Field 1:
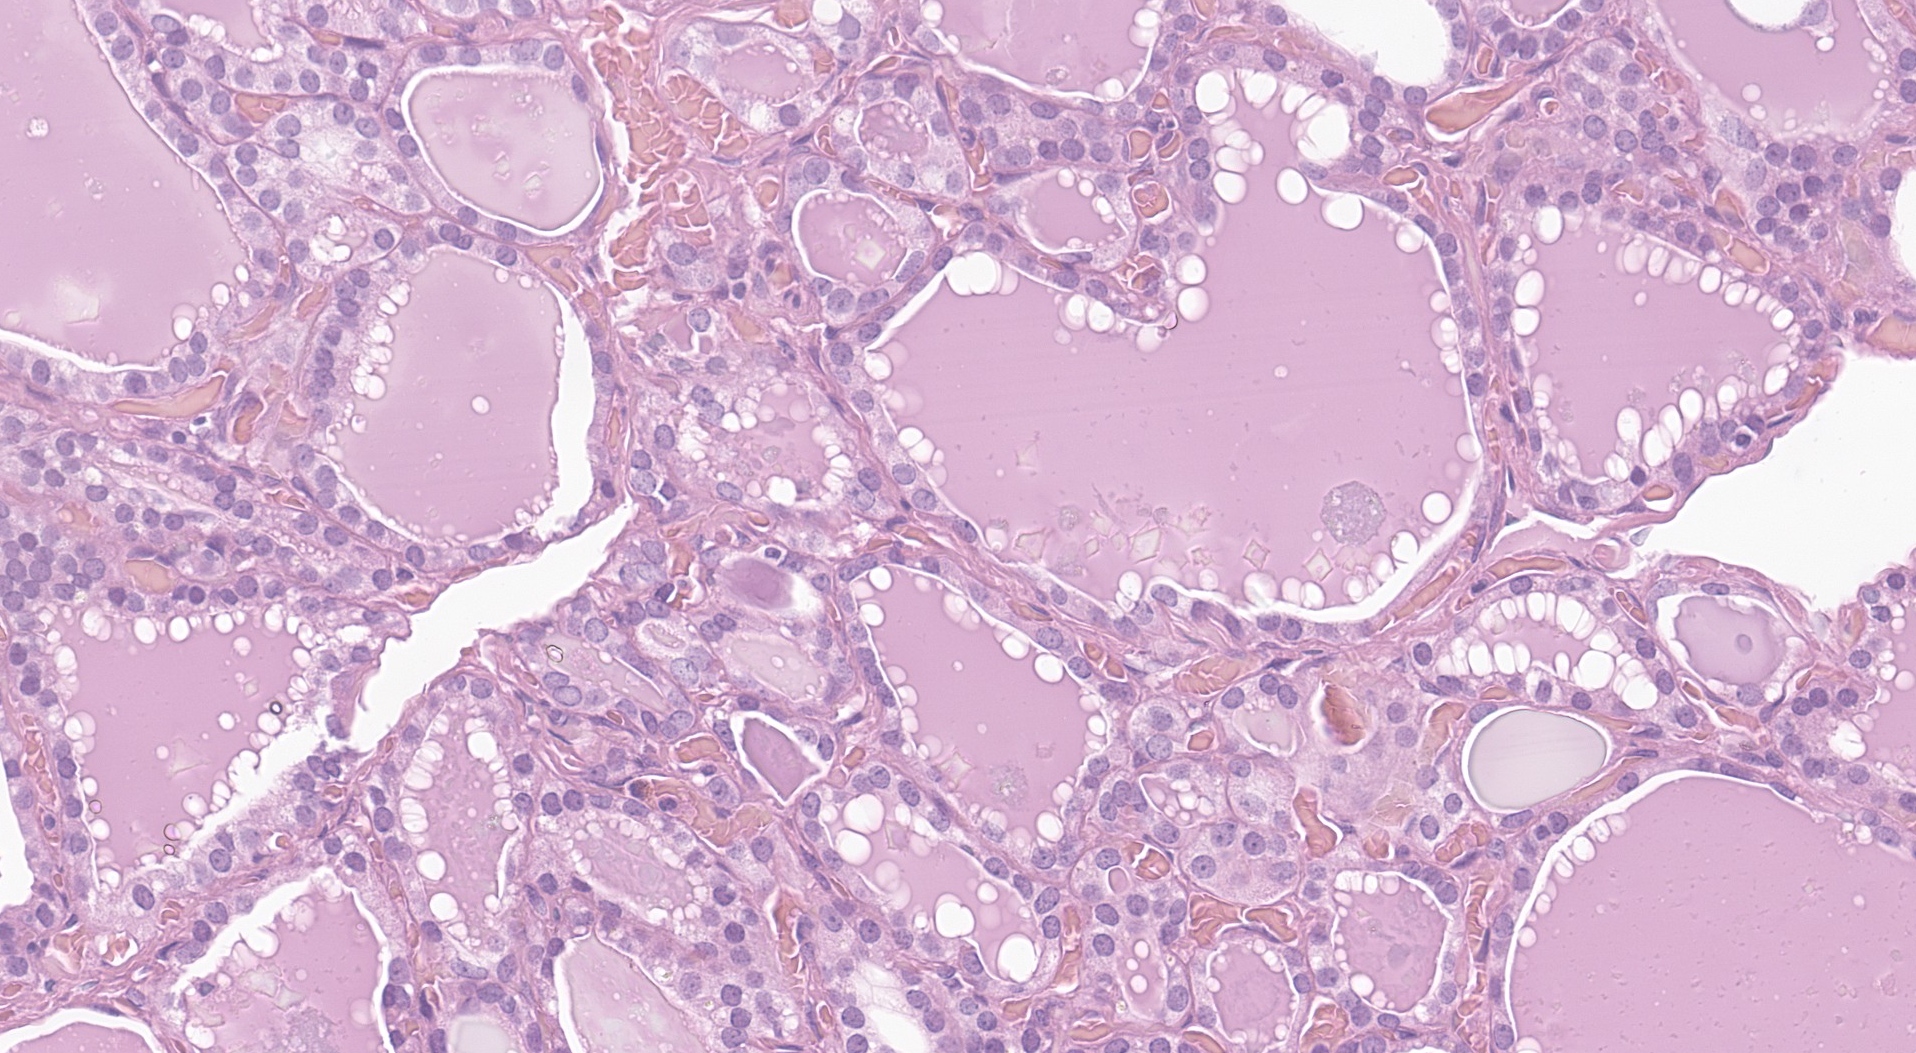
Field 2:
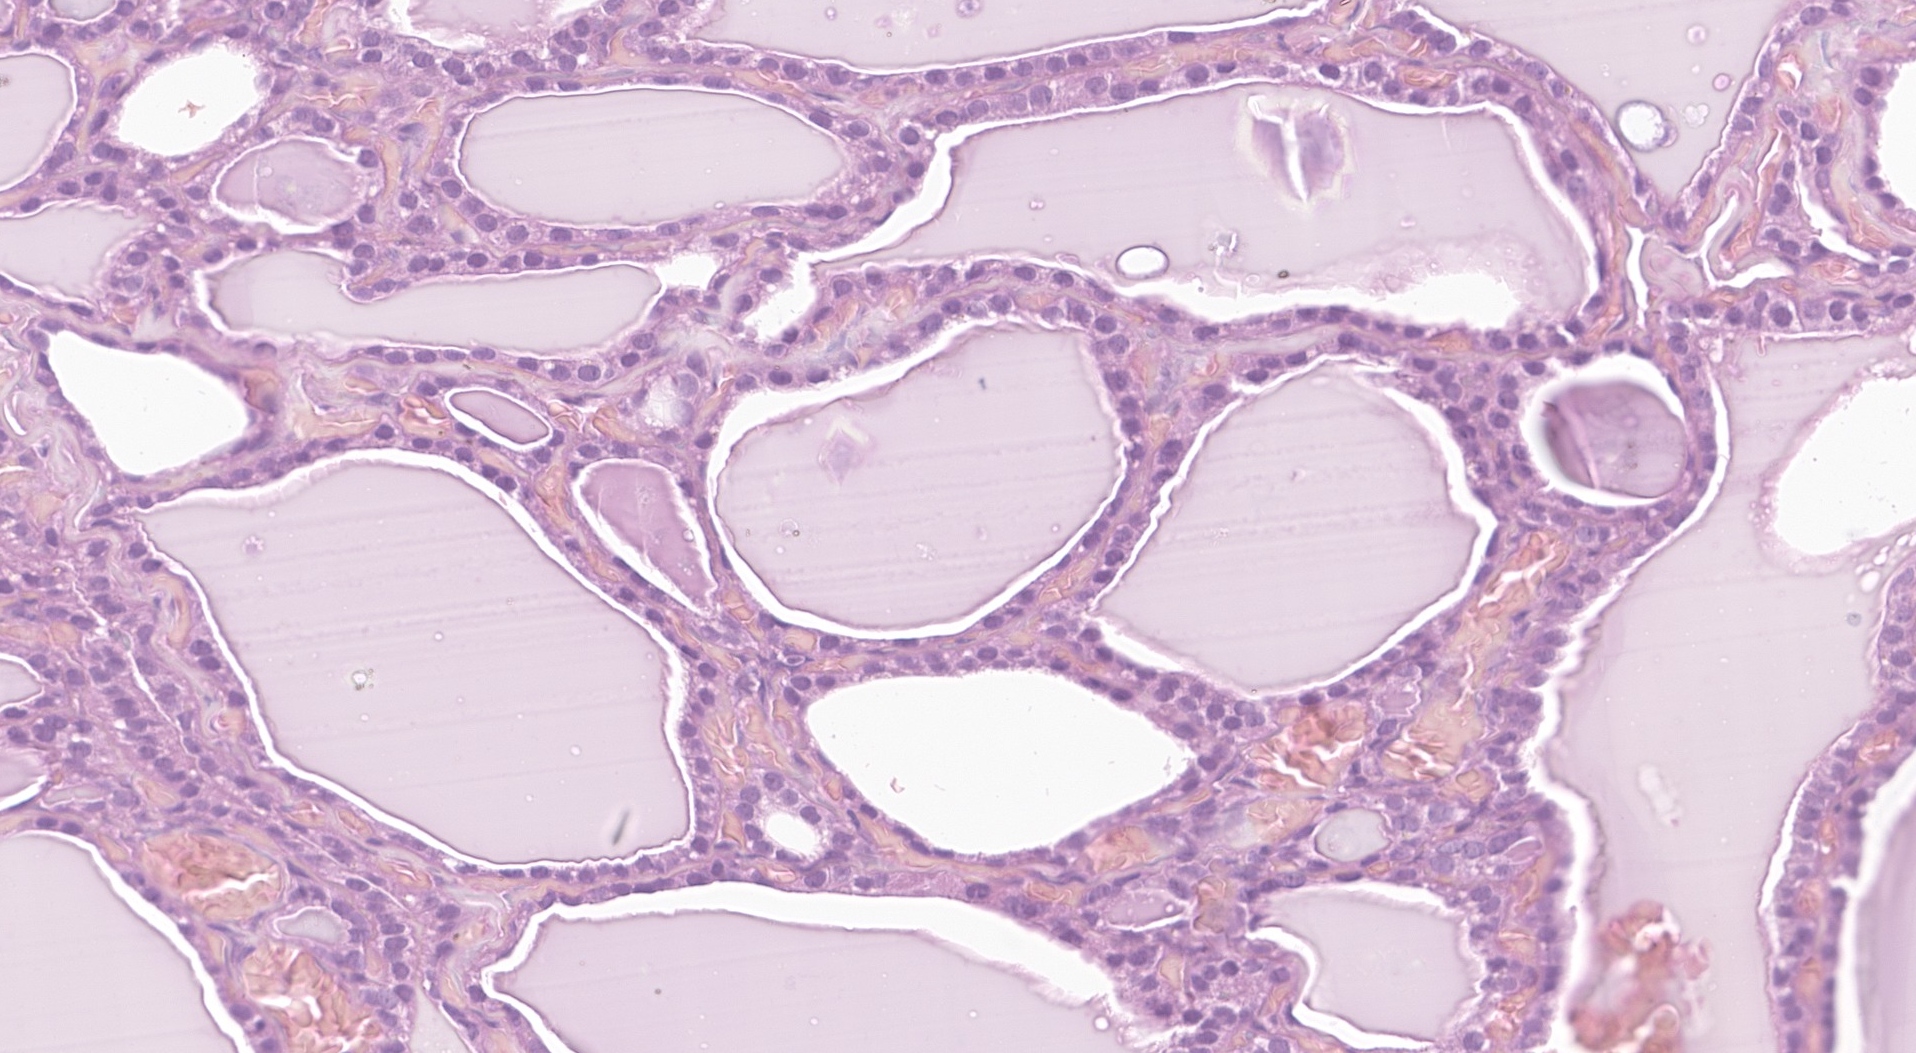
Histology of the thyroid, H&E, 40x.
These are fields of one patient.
Field 1: thyroid tissue without features of papillary carcinoma.
Field 2: thyroid tissue without features of papillary carcinoma.